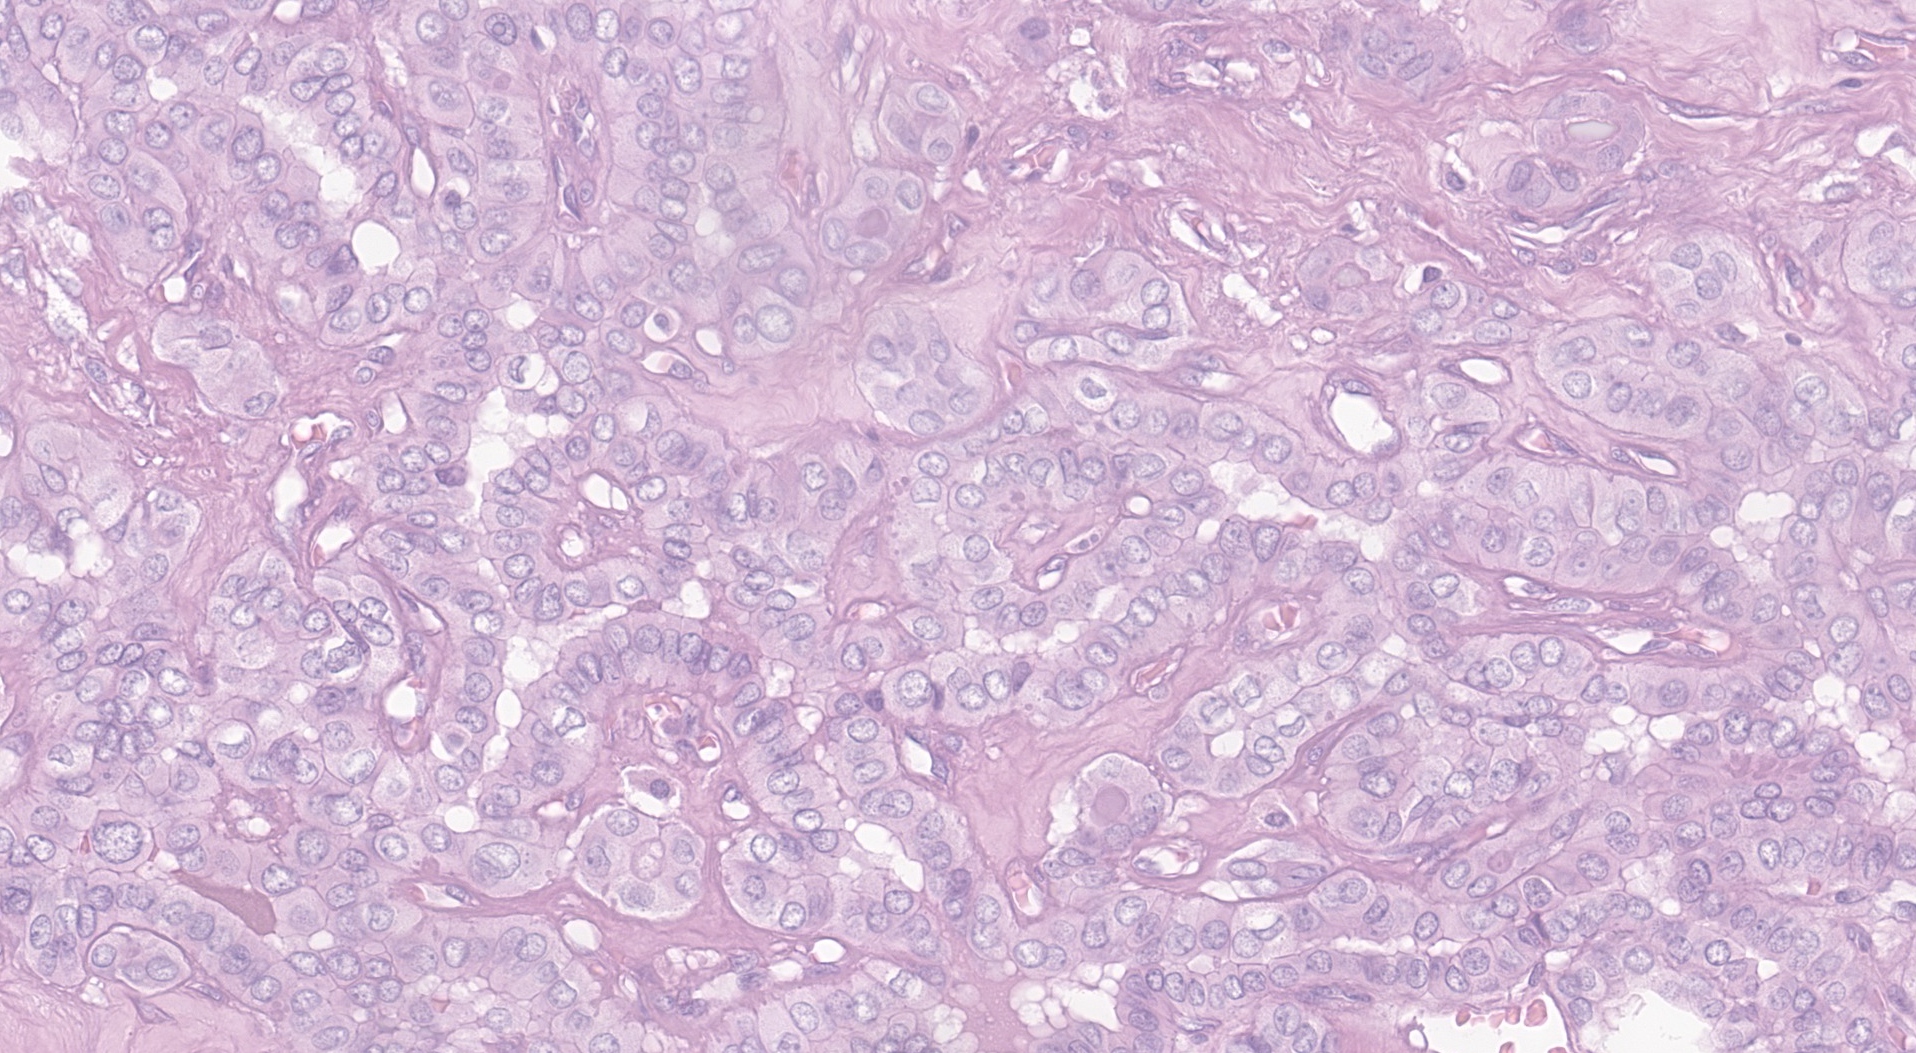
H&E section of a thyroid gland.
Findings: features of papillary thyroid carcinoma.